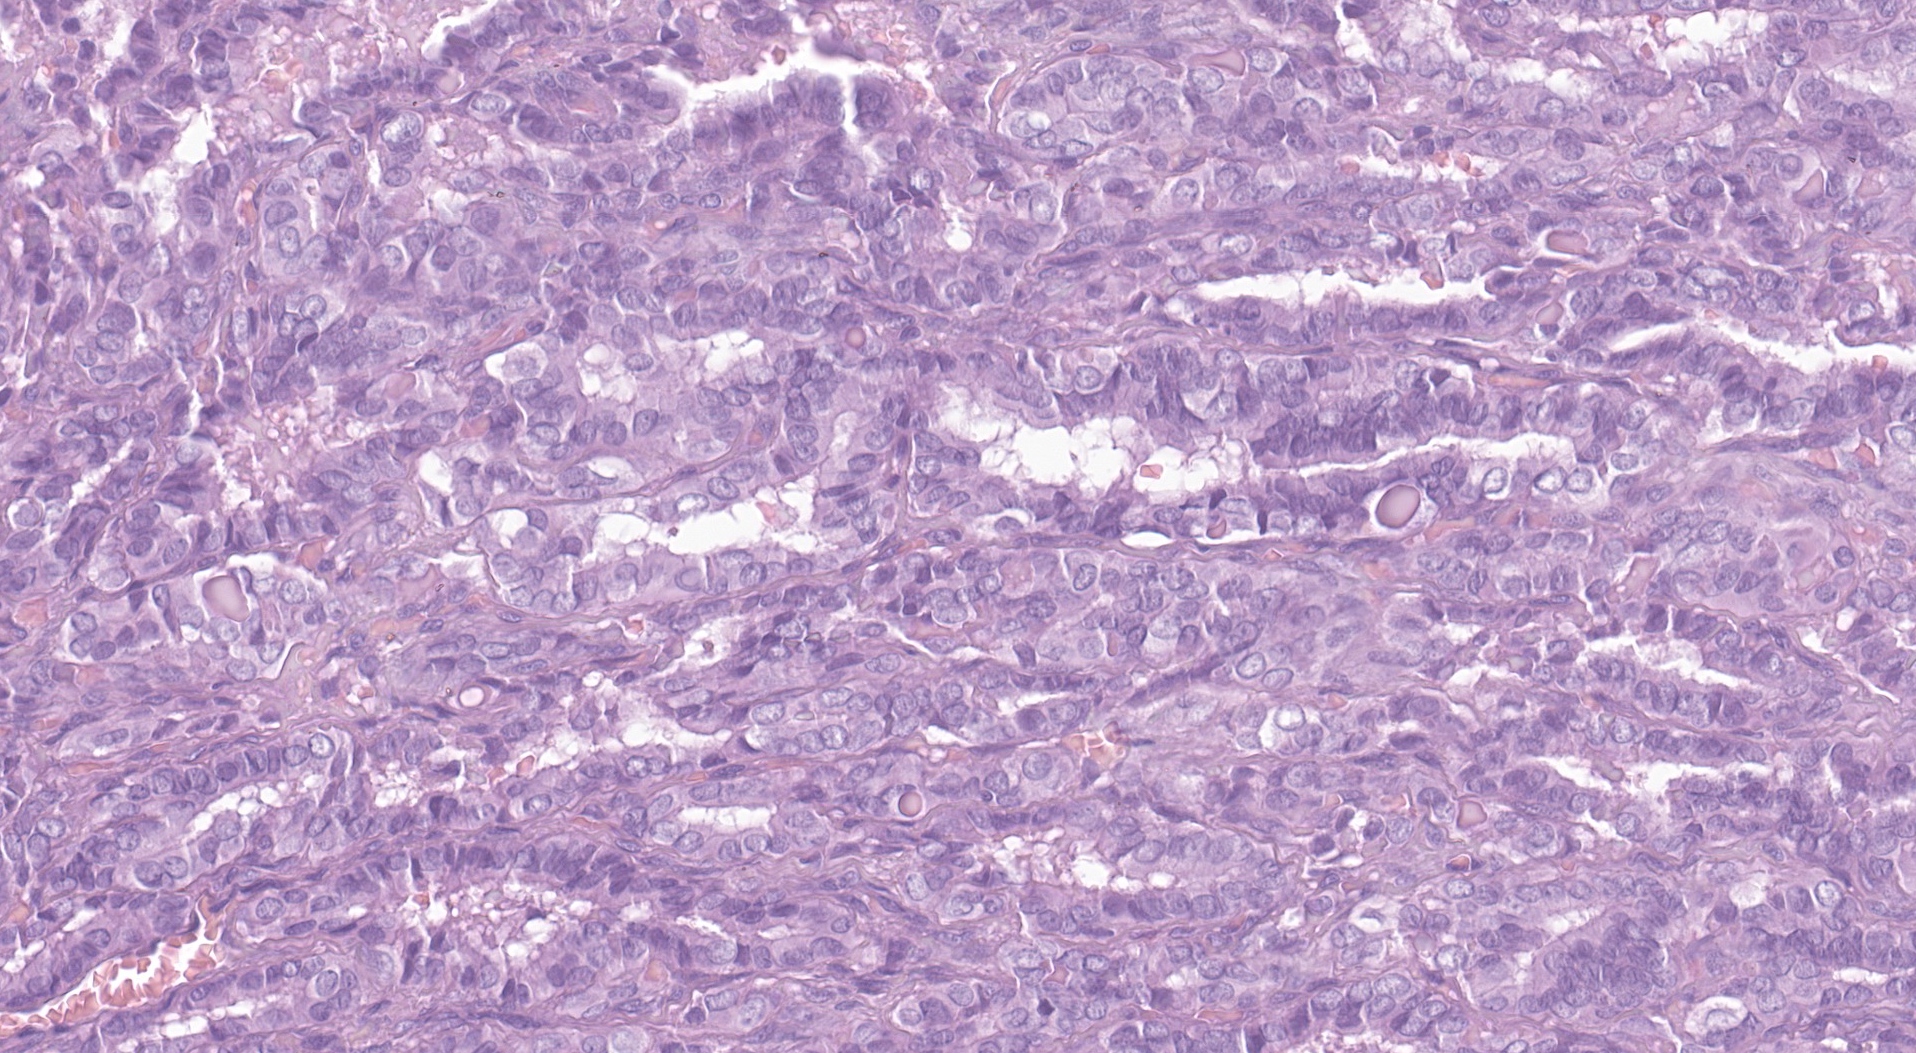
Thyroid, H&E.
The findings are consistent with papillary carcinoma of the thyroid.